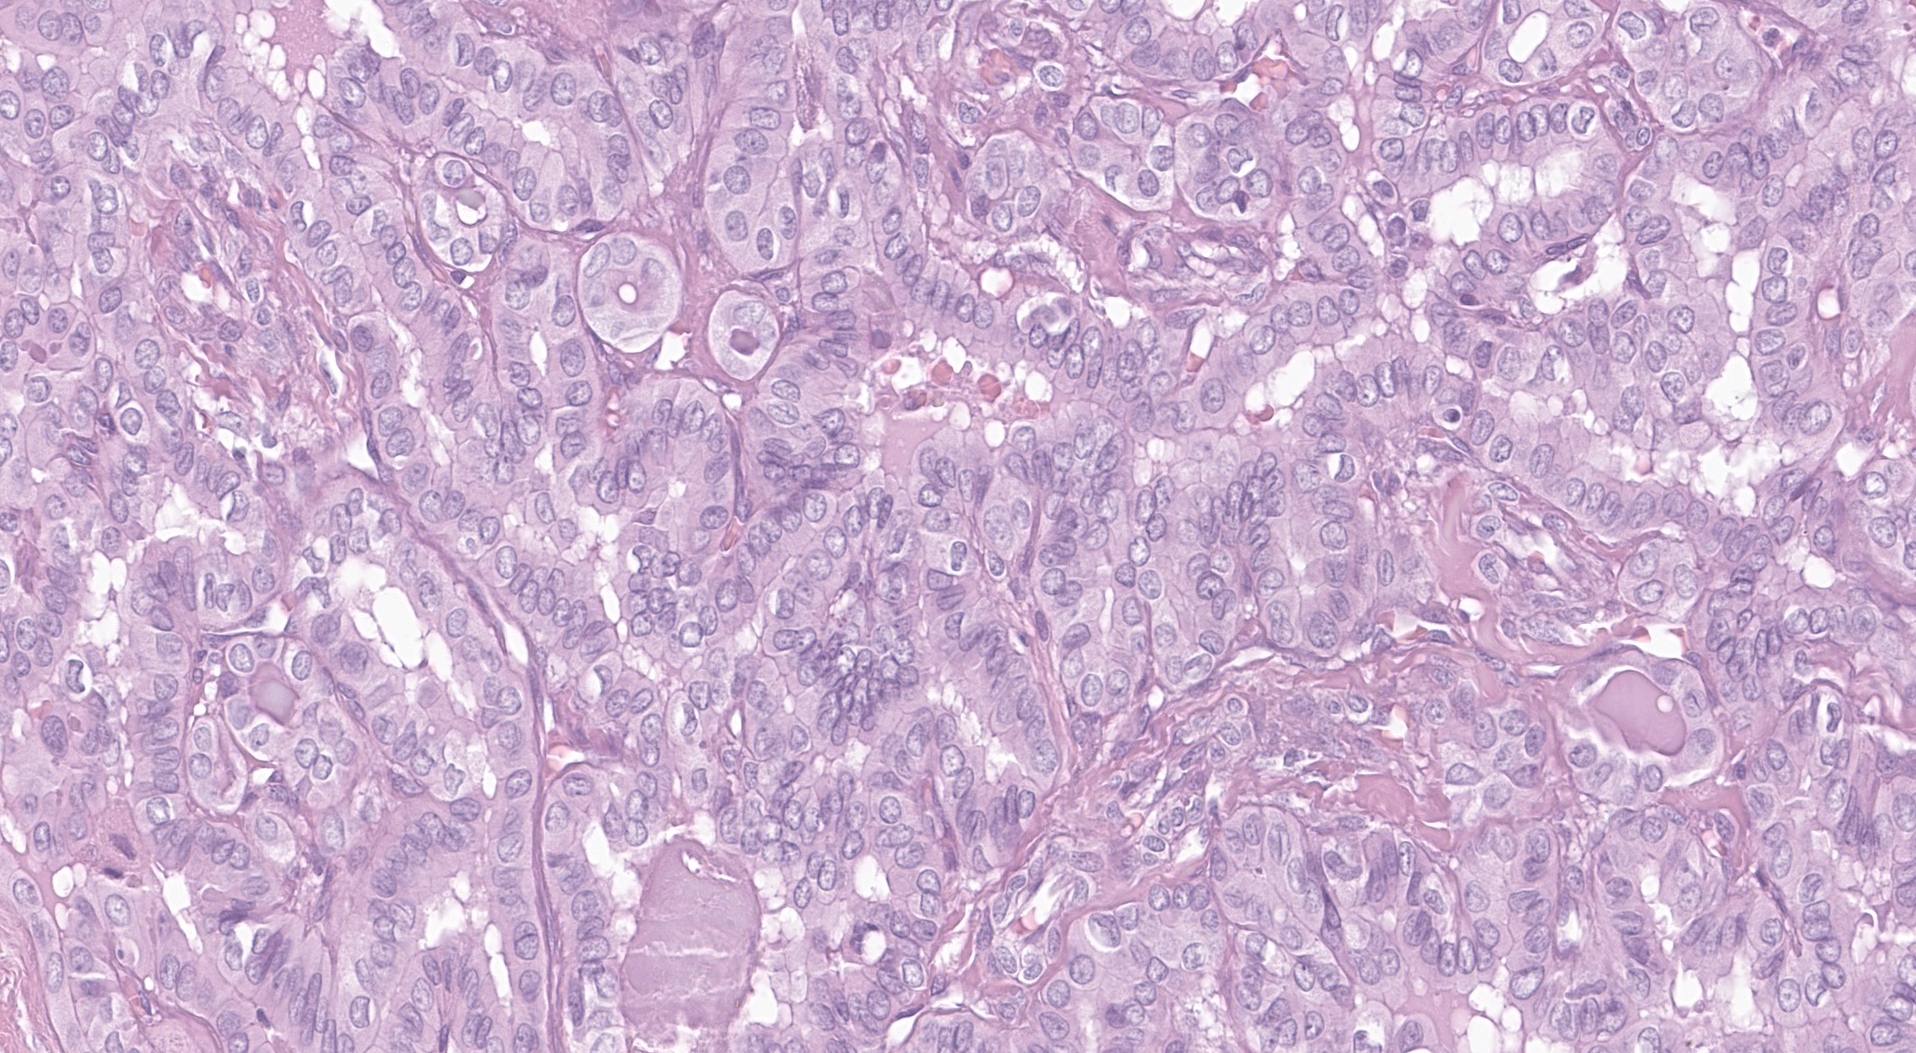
Thyroid tissue, hematoxylin and eosin, high power.
Microscopy: consistent with papillary carcinoma.